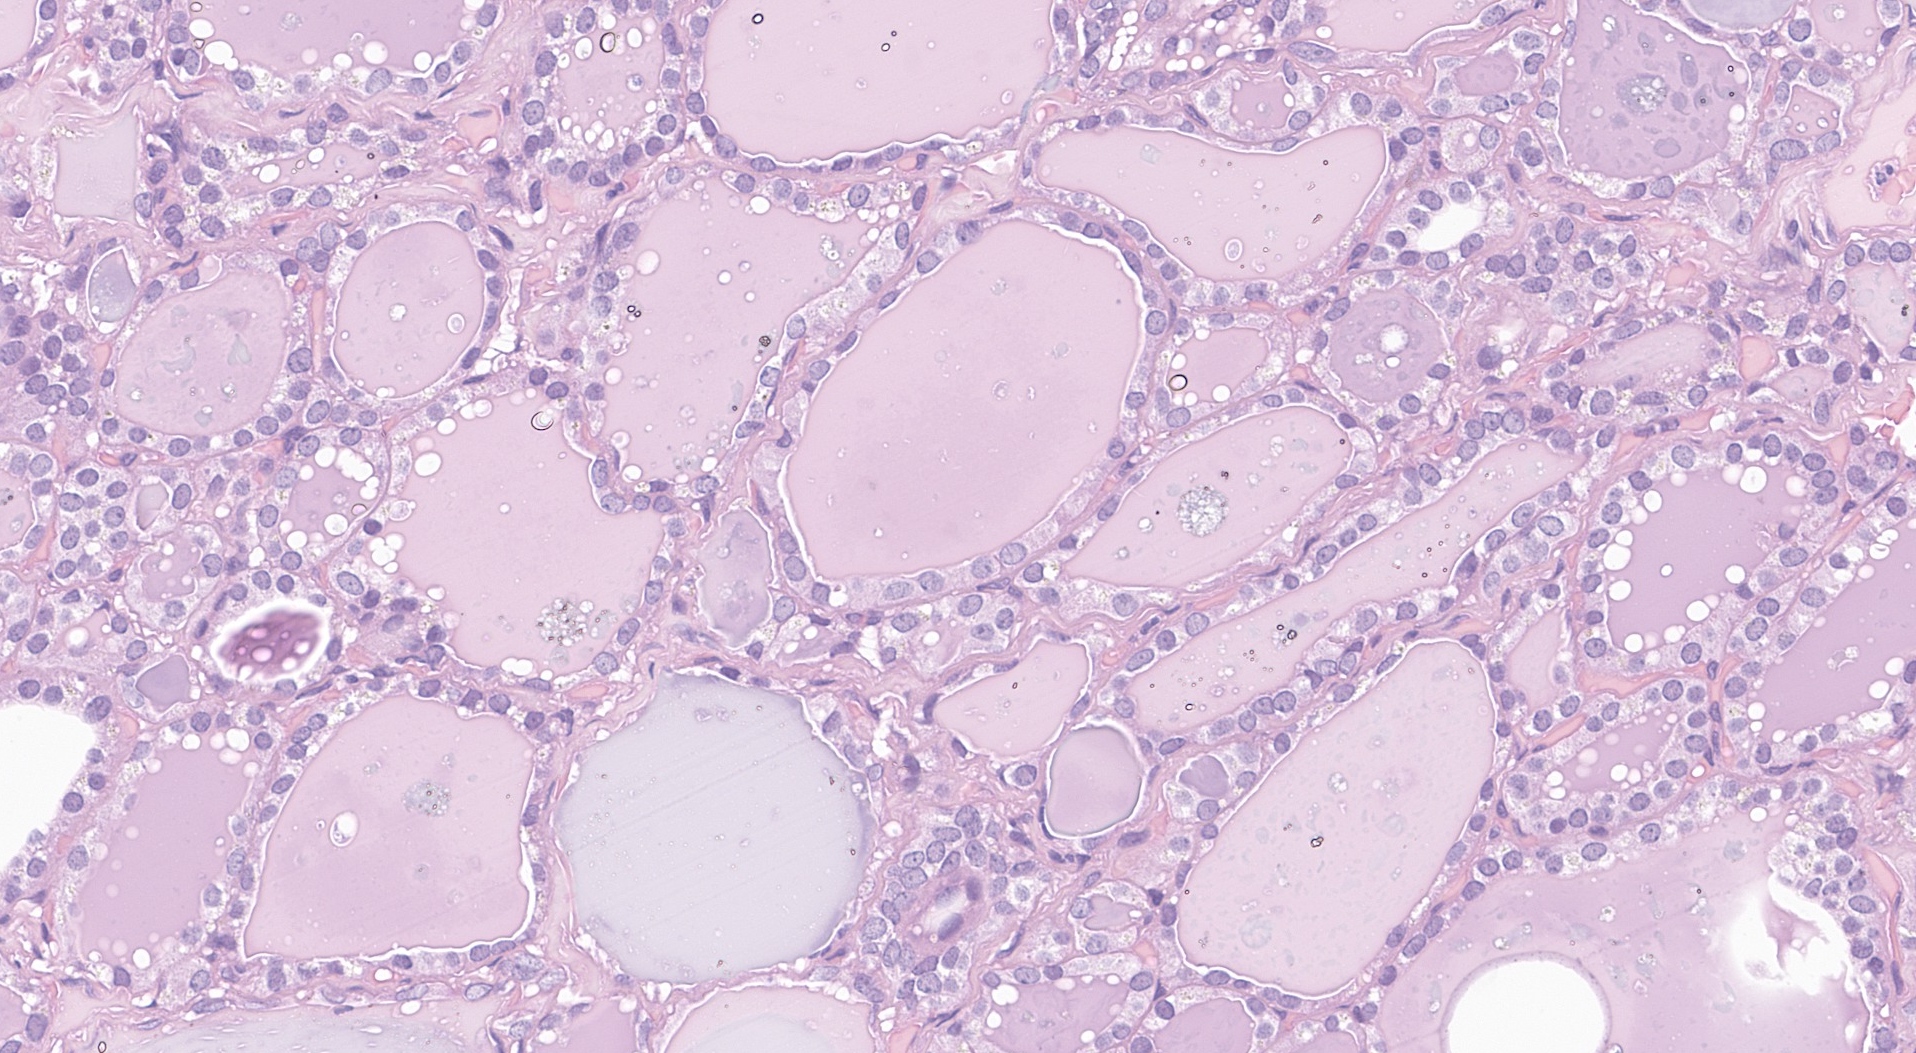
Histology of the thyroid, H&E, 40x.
Features of papillary thyroid carcinoma are not seen.